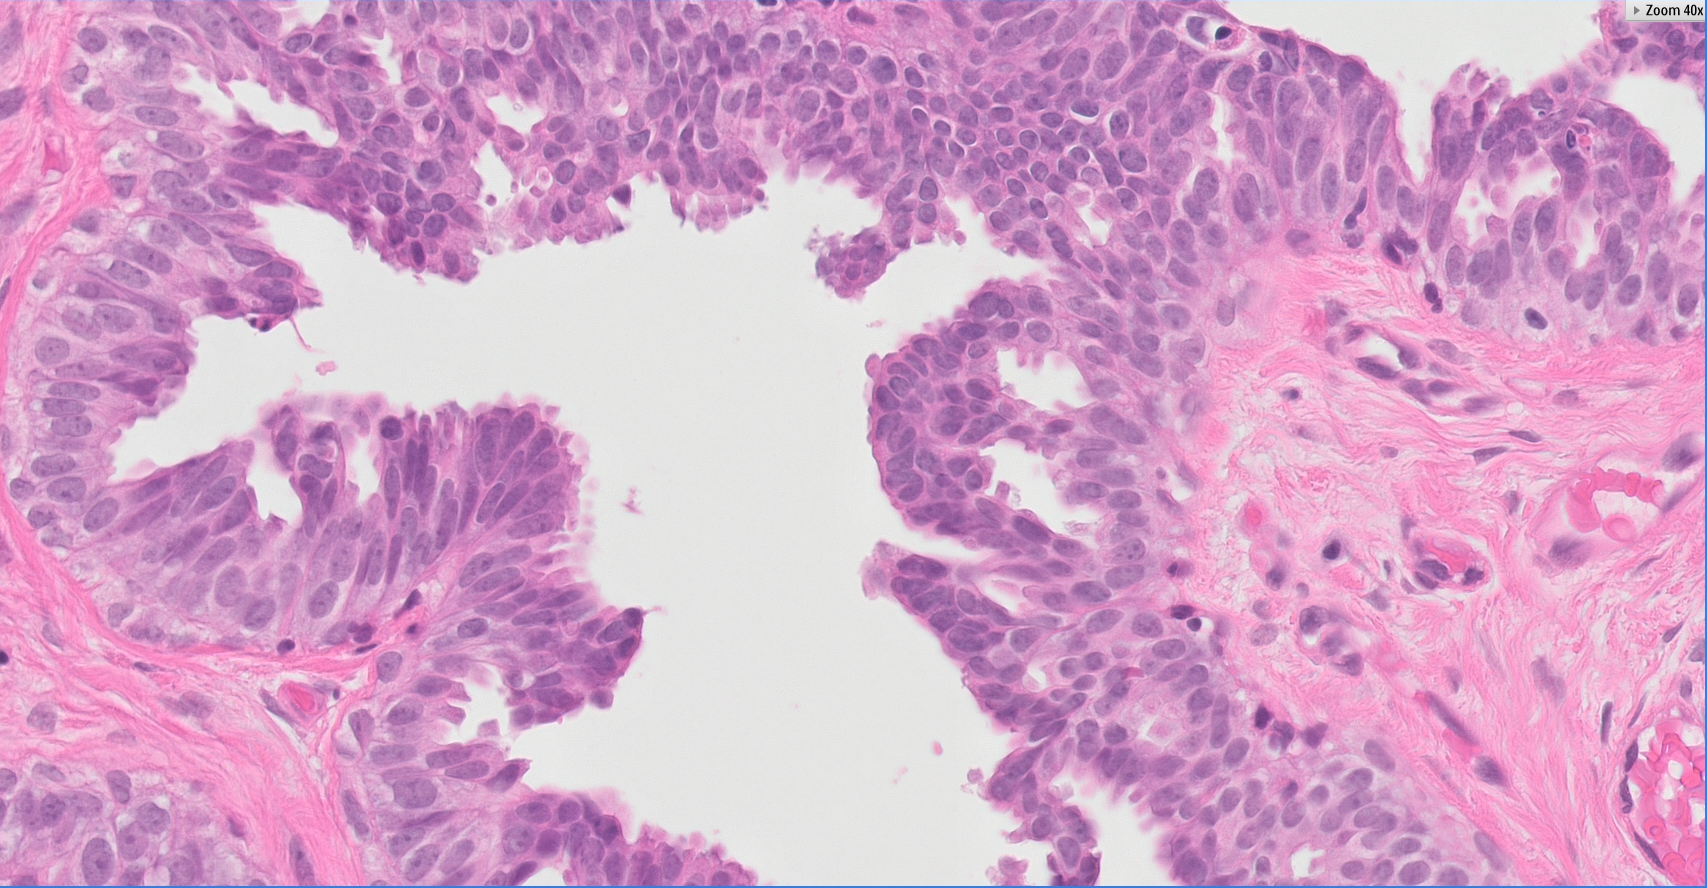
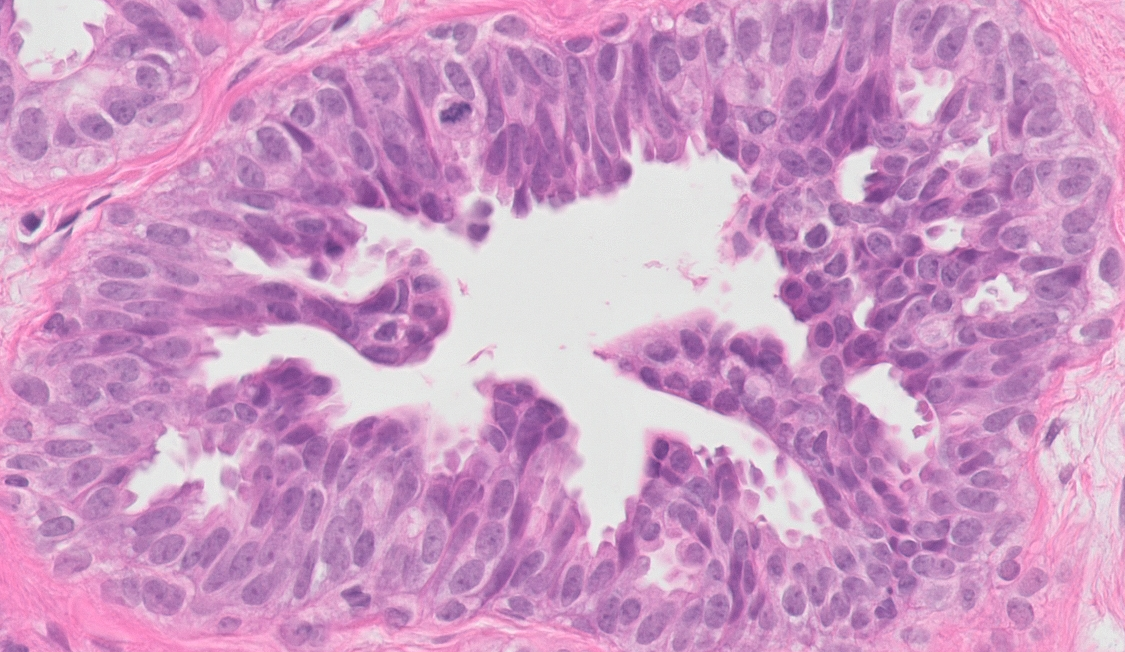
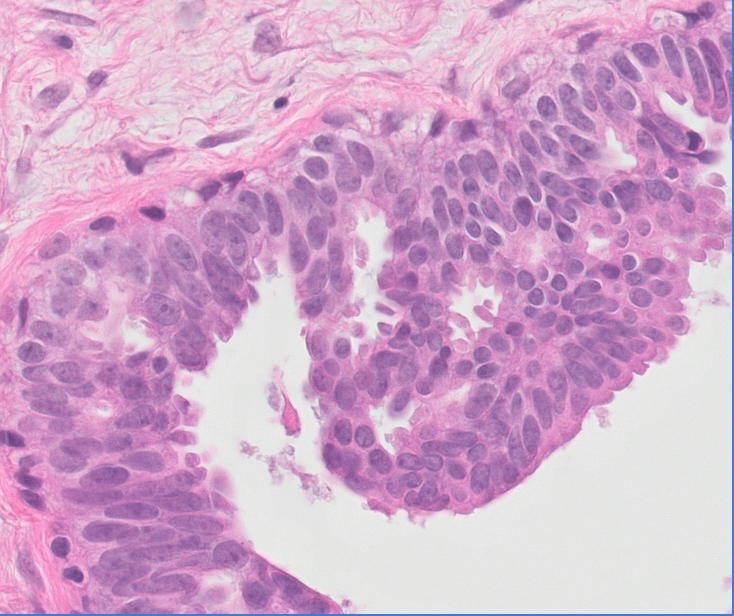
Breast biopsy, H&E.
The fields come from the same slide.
Lesion in these ducts: usual ductal hyperplasia.